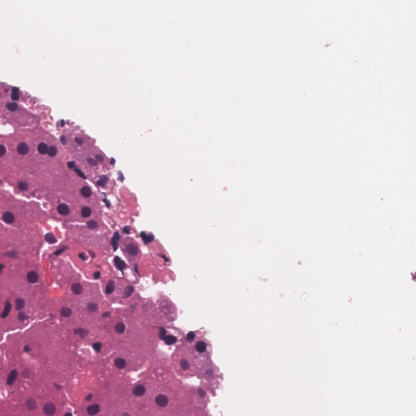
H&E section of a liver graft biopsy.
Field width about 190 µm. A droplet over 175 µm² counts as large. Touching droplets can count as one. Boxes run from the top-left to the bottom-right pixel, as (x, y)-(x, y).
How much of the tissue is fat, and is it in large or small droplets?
No steatosis in this field.